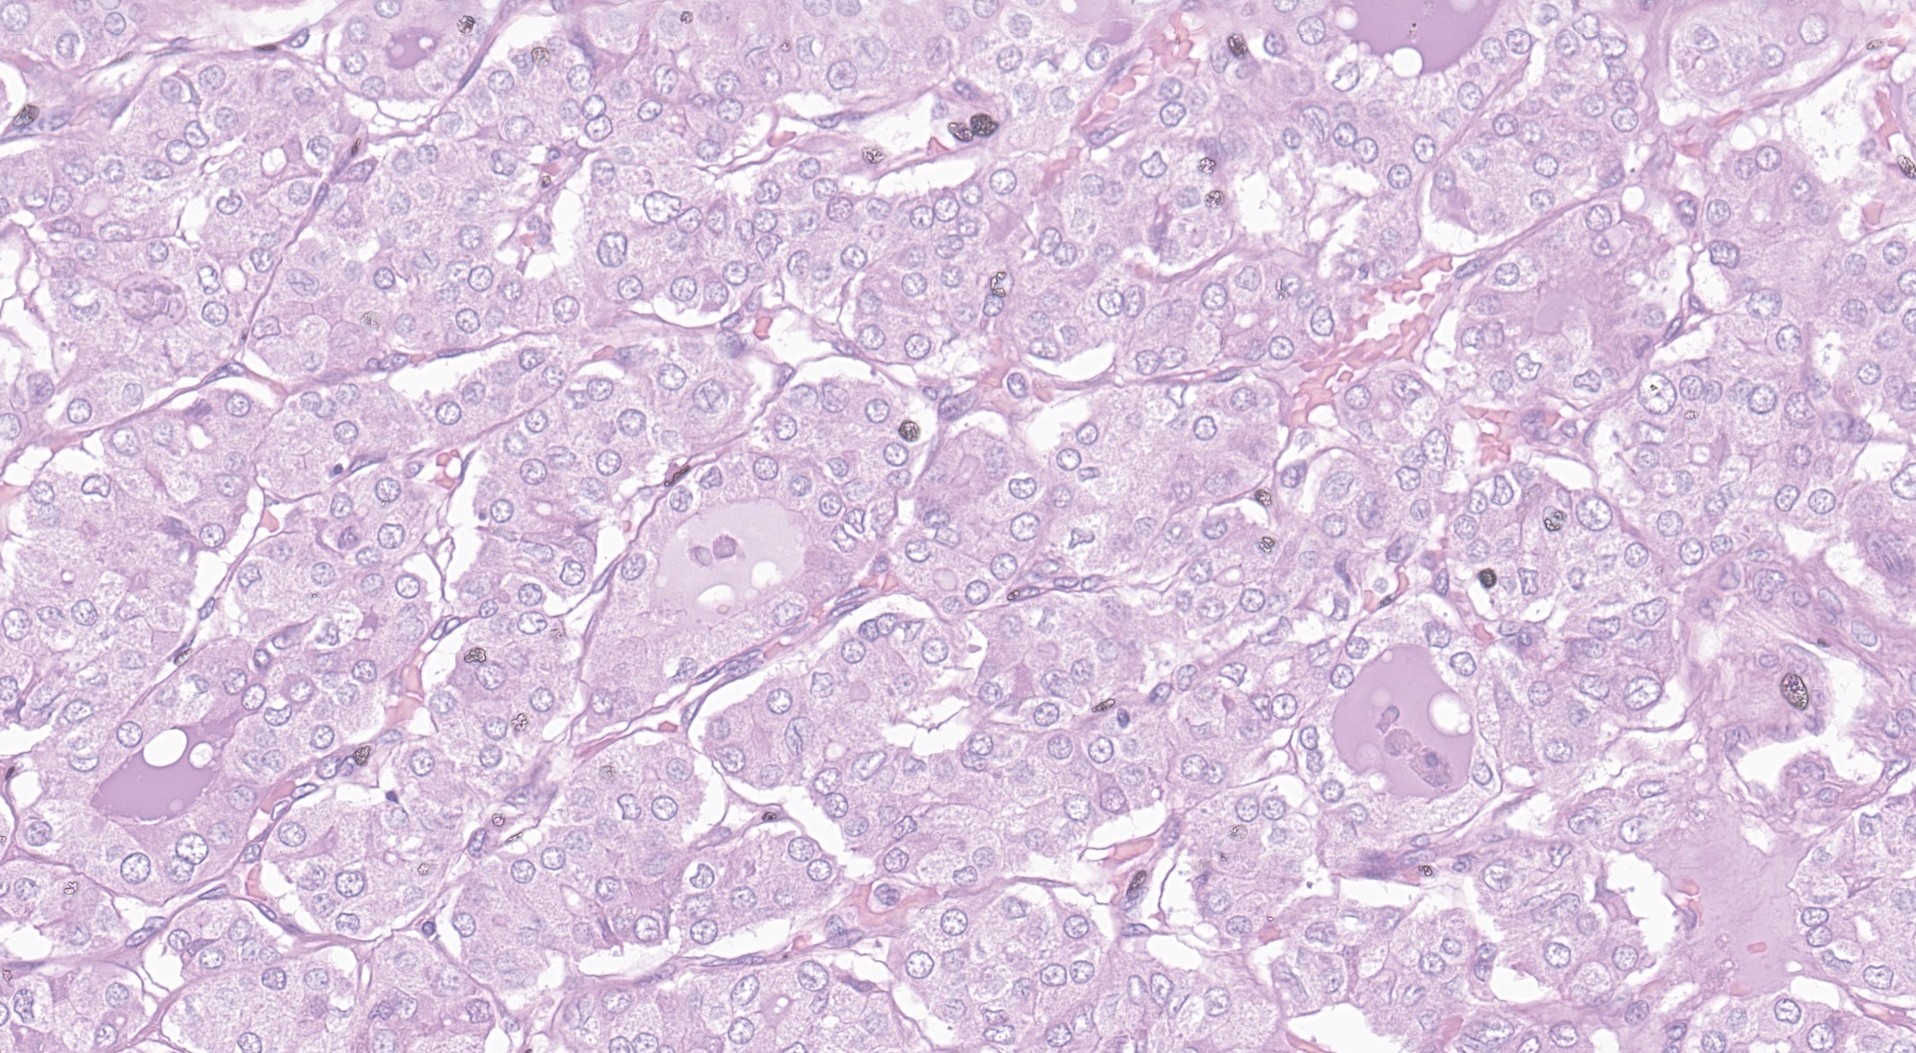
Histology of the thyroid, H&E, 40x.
Findings: features of papillary thyroid carcinoma.